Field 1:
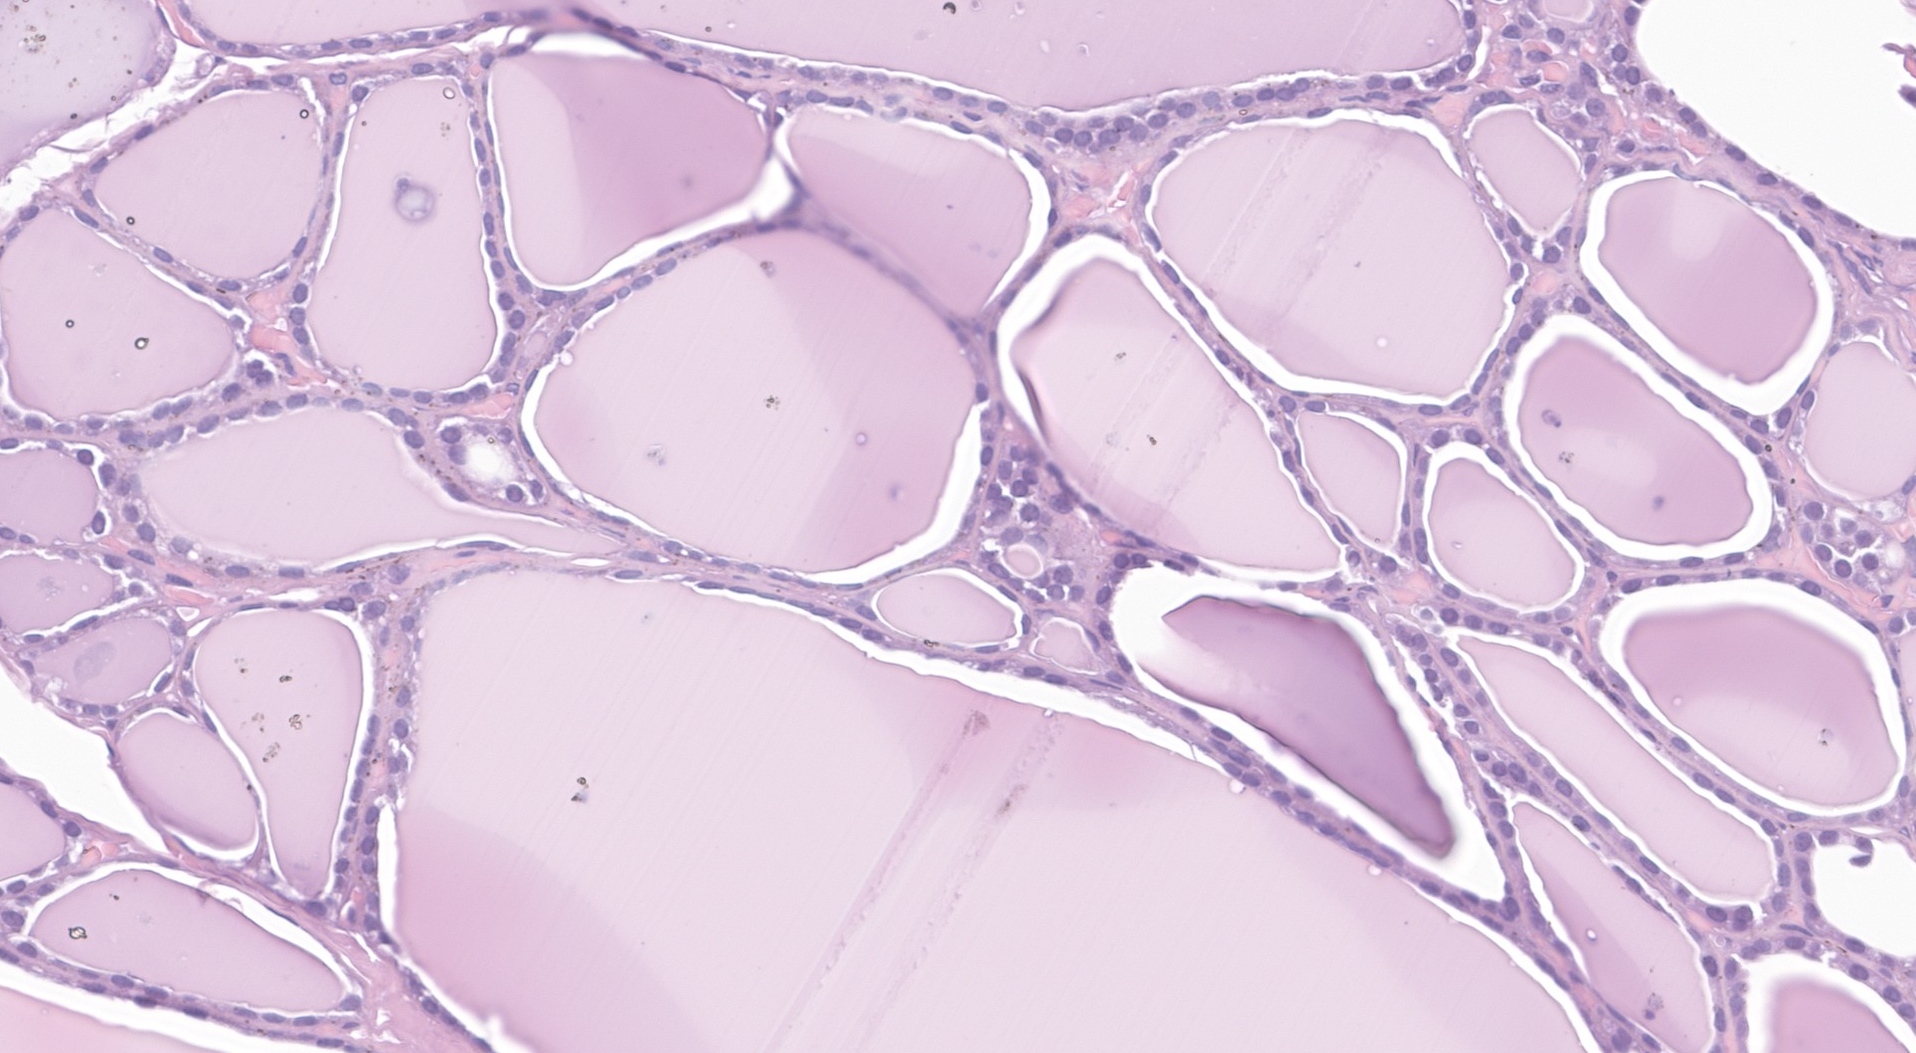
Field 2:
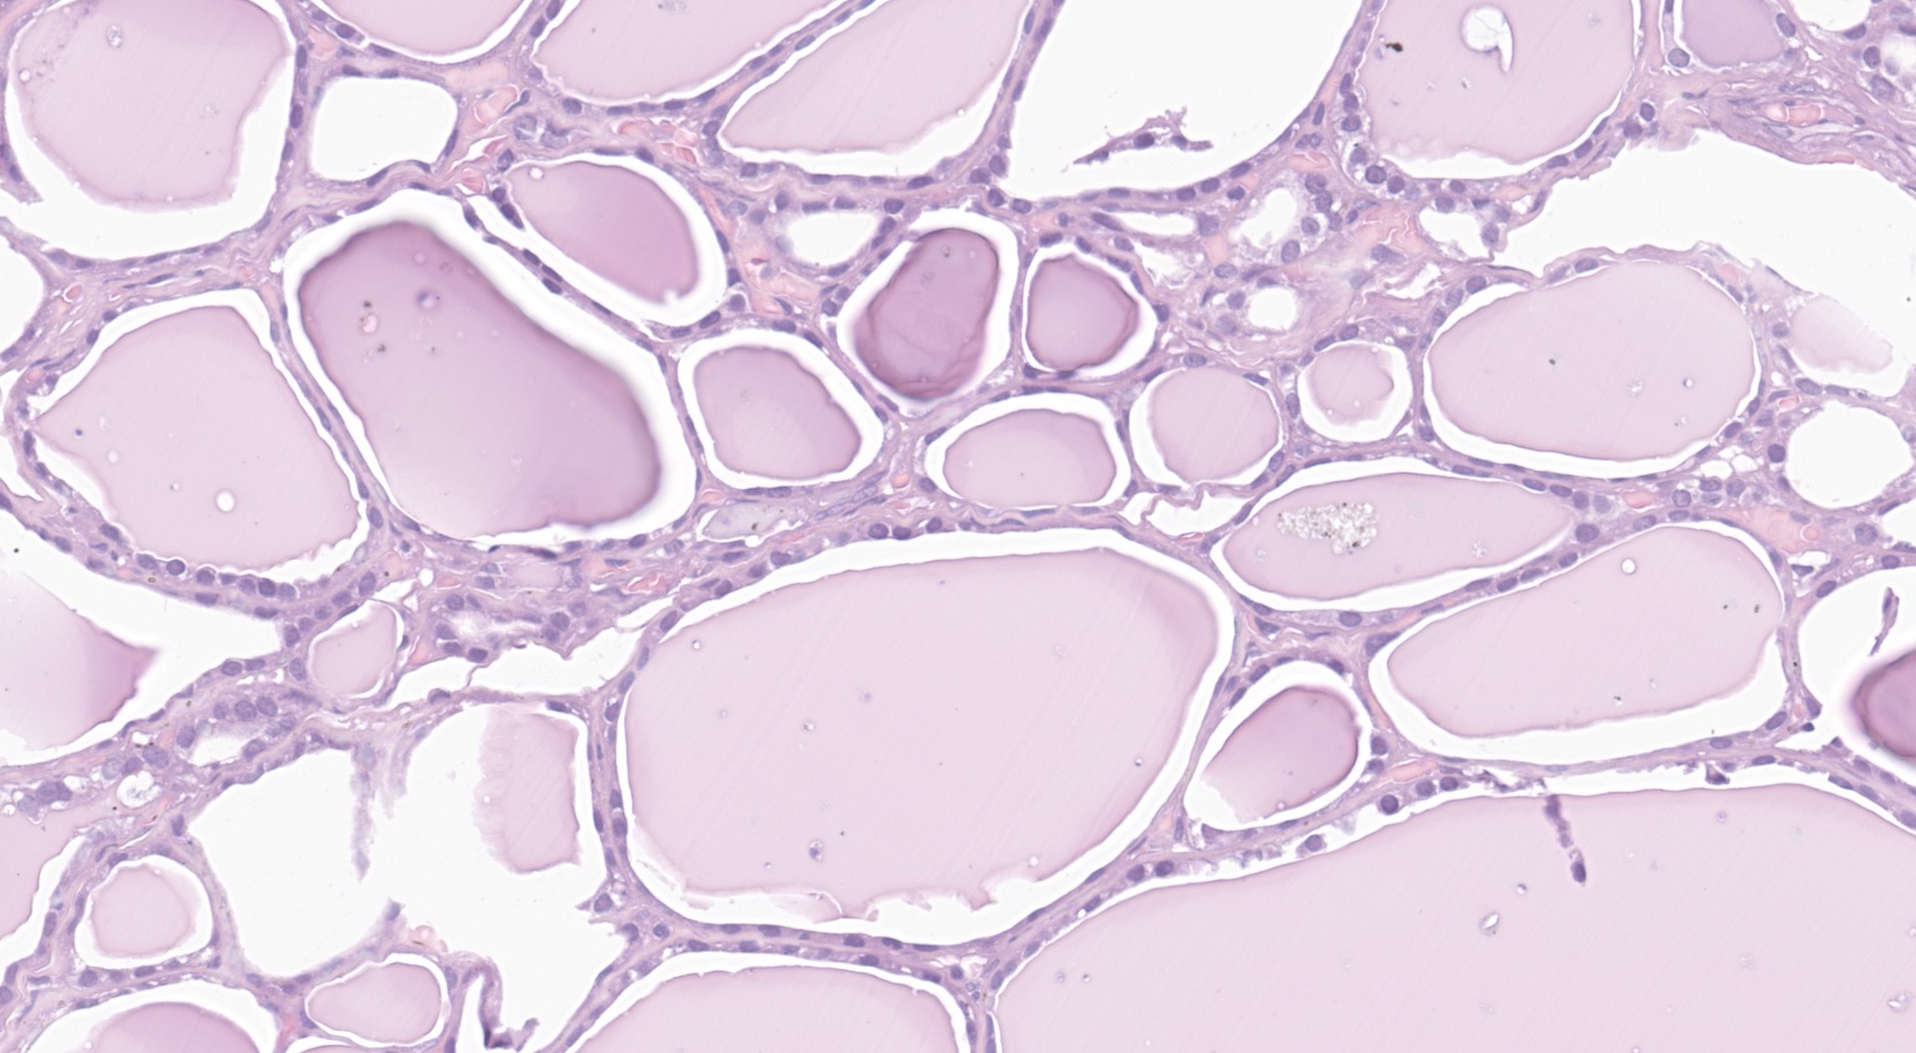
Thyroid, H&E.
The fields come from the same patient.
Field 1: no sign of papillary carcinoma.
Field 2: no sign of papillary carcinoma.